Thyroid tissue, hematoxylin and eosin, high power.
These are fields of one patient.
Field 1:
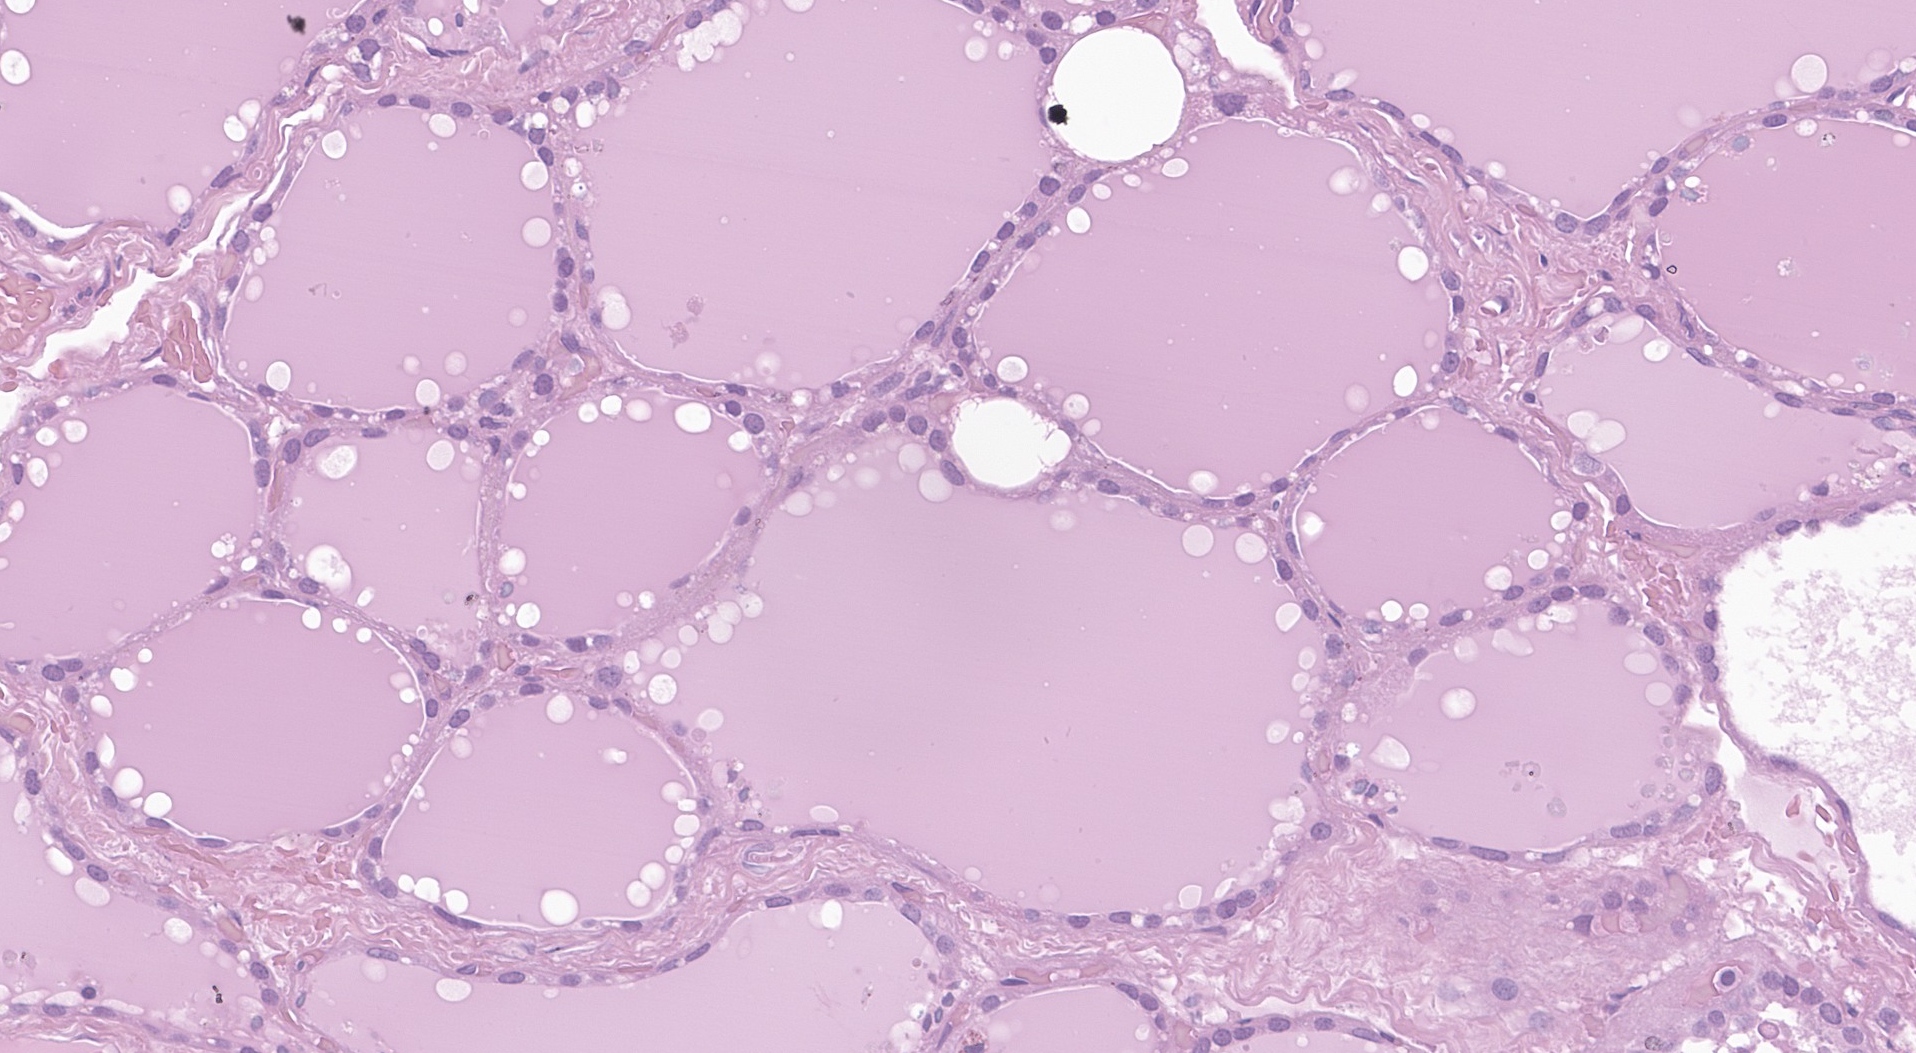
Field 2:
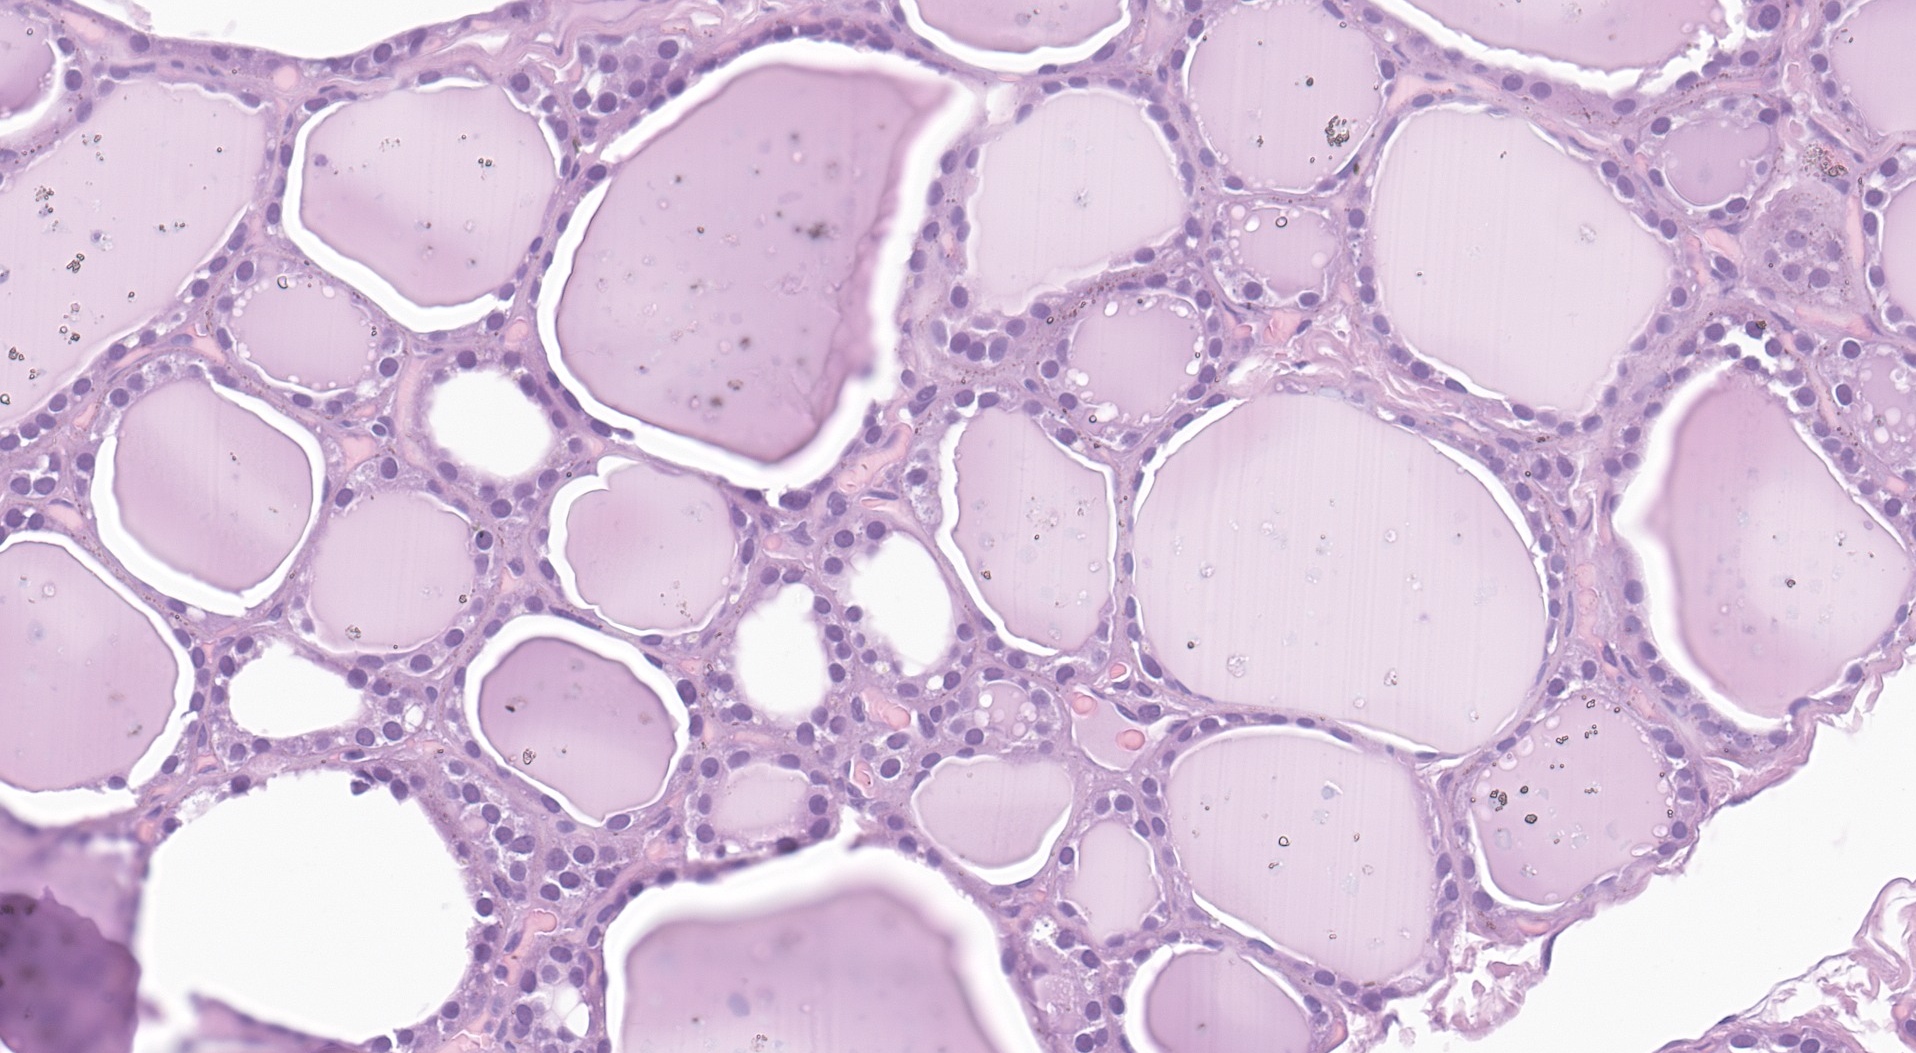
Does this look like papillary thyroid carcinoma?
No. Features of papillary thyroid carcinoma are not seen.